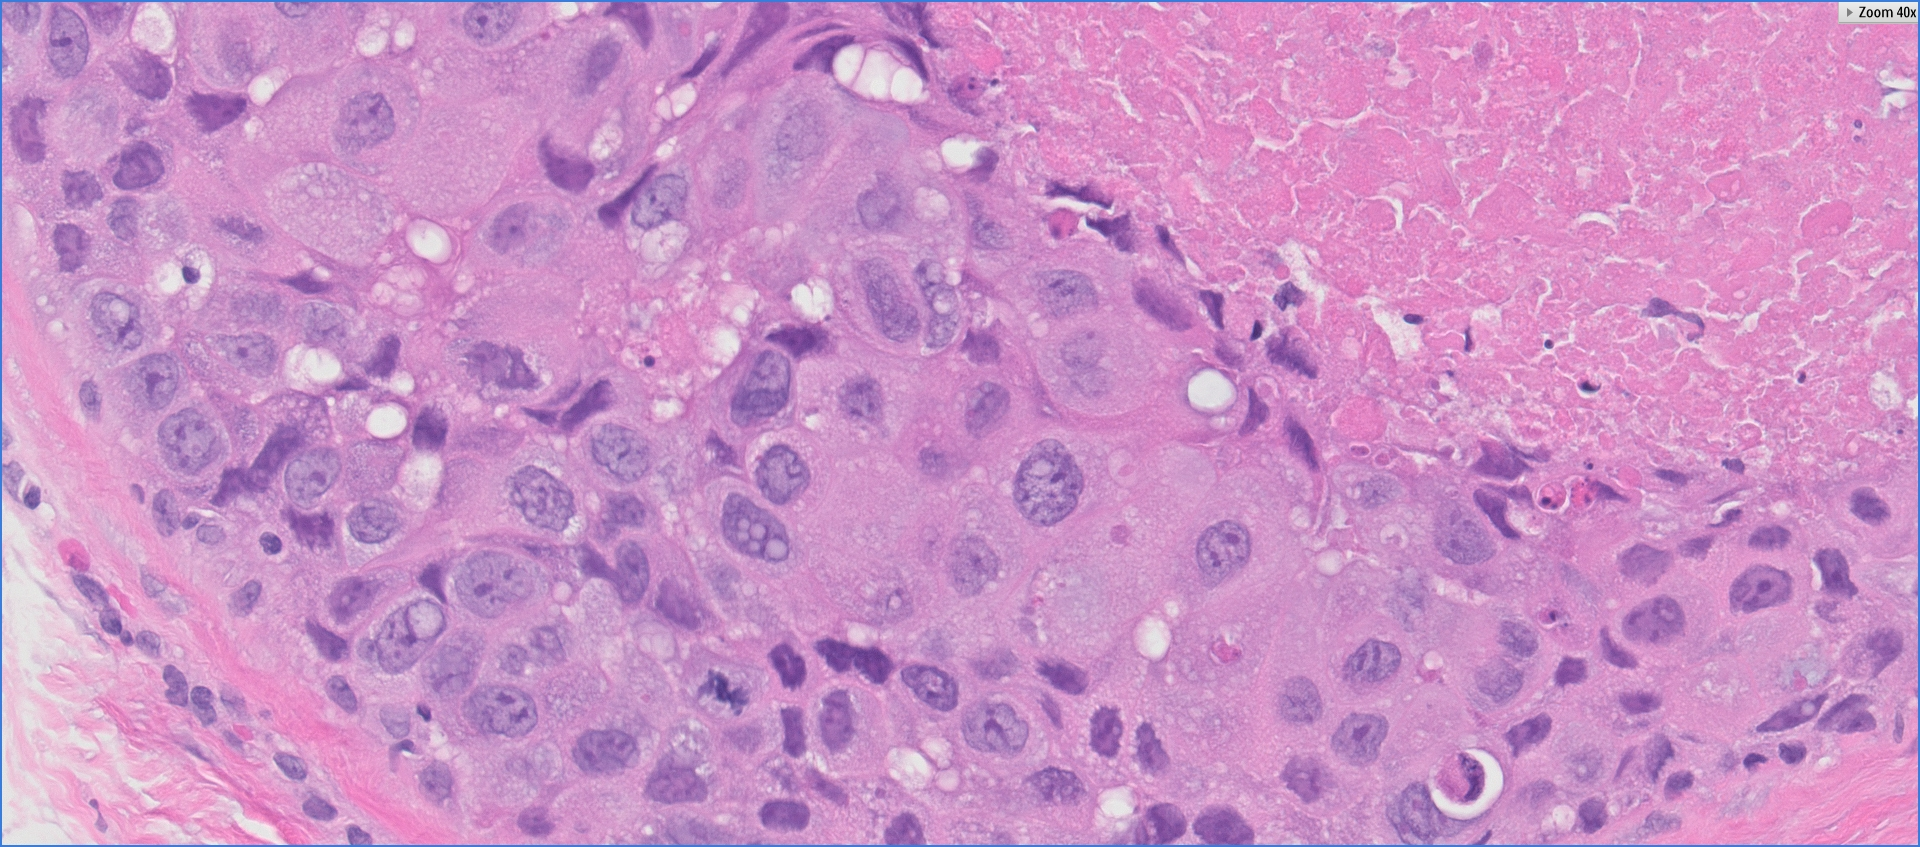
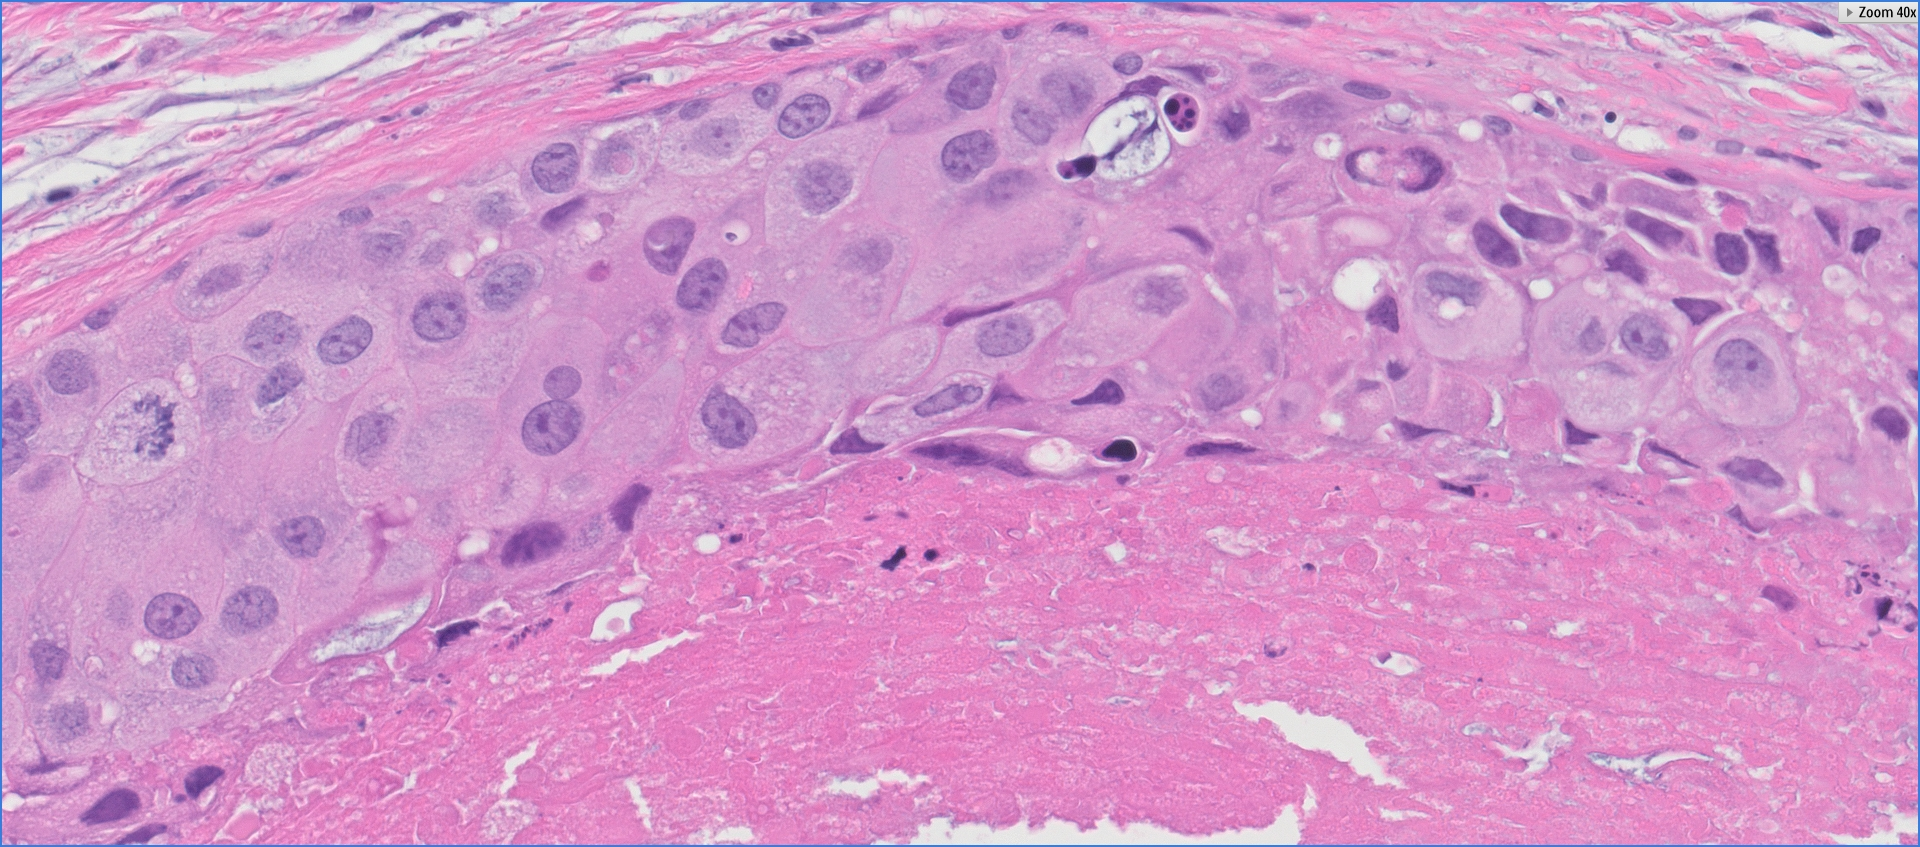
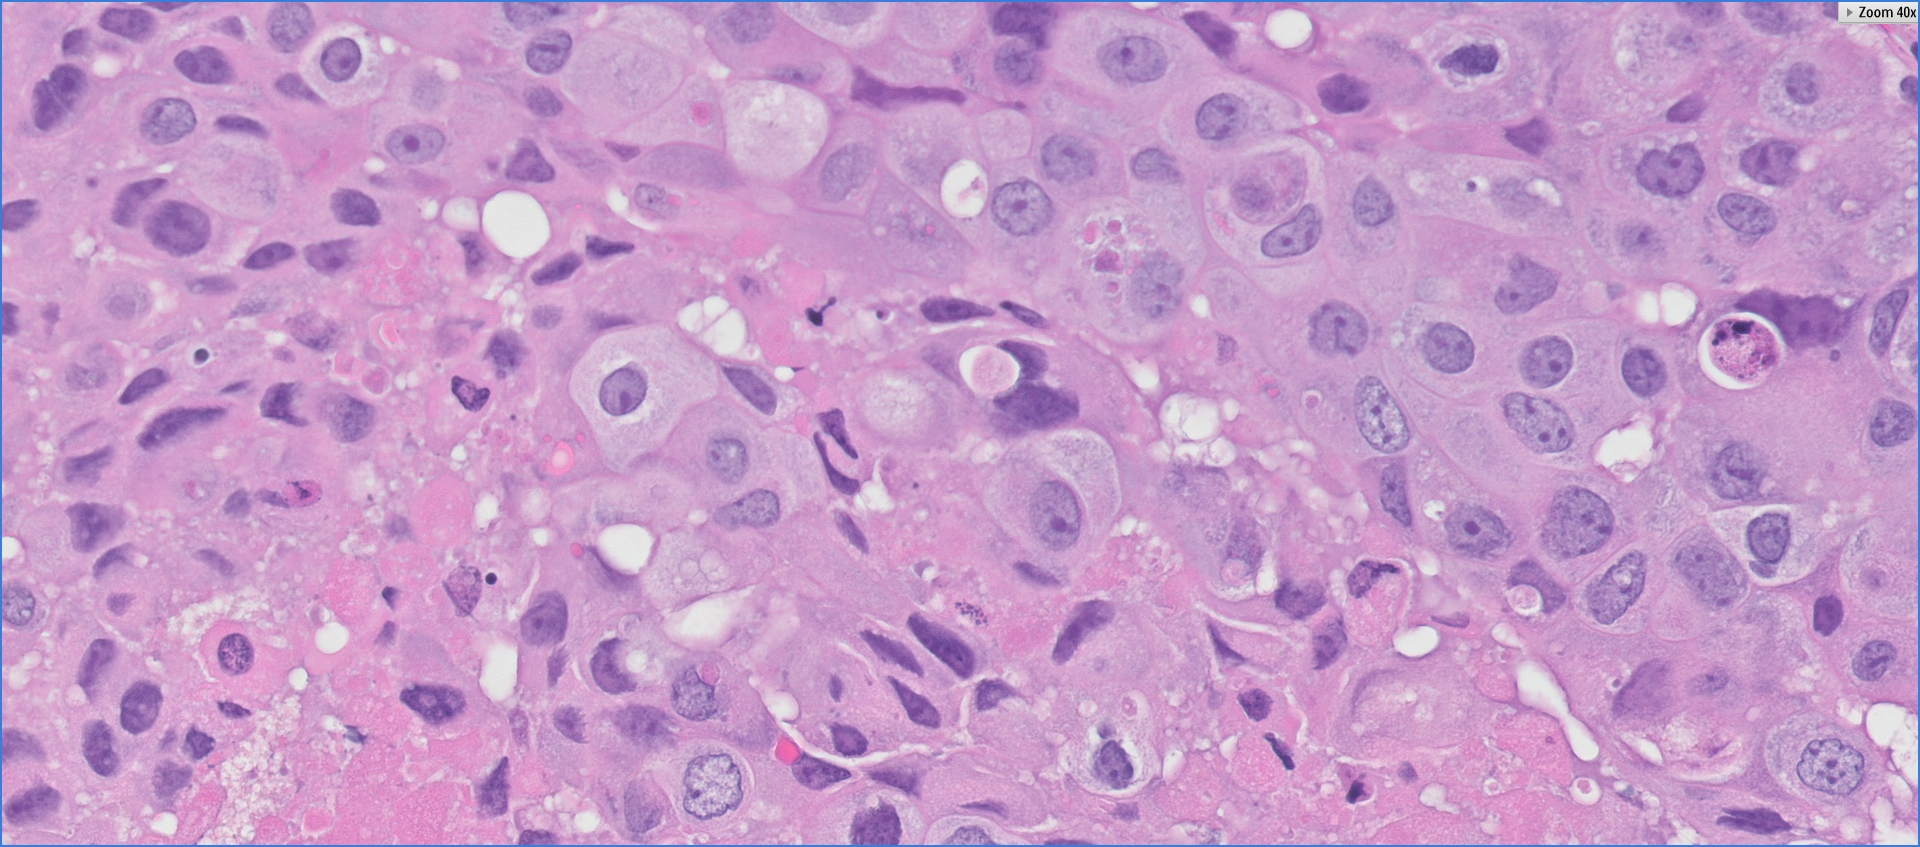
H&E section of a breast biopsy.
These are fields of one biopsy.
Ducts shown: ductal carcinoma in situ, high grade.